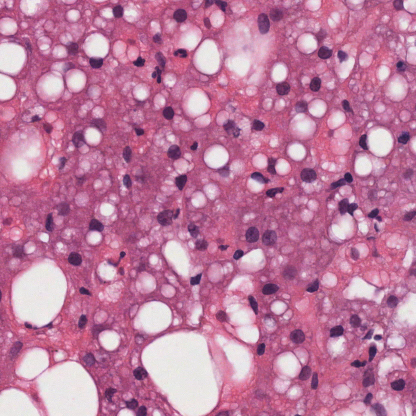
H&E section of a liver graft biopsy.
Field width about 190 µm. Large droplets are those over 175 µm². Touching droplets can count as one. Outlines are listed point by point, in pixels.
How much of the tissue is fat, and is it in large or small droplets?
About 21%.
A mix of large and small droplets: 8 large fat droplets (about 10% of the tissue) and about 90 small fat droplets.
The 6 largest droplets:
34,128 19,130 9,137 1,156 1,166 3,172 8,177 17,181 24,181 32,178 41,160 41,140
47,258 37,259 23,267 12,280 10,304 15,321 20,326 34,328 47,324 58,316 62,309 64,288 59,268 56,263
19,355 15,364 16,374 20,376 41,374 35,387 47,415 94,415 95,401 91,382 80,365 57,366 45,371 45,358 40,351 29,350
82,73 77,70 71,70 67,72 63,80 62,76 58,71 51,71 40,74 35,82 35,93 39,102 43,104 52,104 60,100 64,87 69,90 80,91 83,88
149,342 143,350 143,358 159,387 181,415 205,415 214,407 216,396 211,382 208,353 201,335 198,333 161,335
219,336 220,347 225,355 232,372 236,376 246,380 253,373 256,367 257,358 253,347 249,345 241,344 222,336